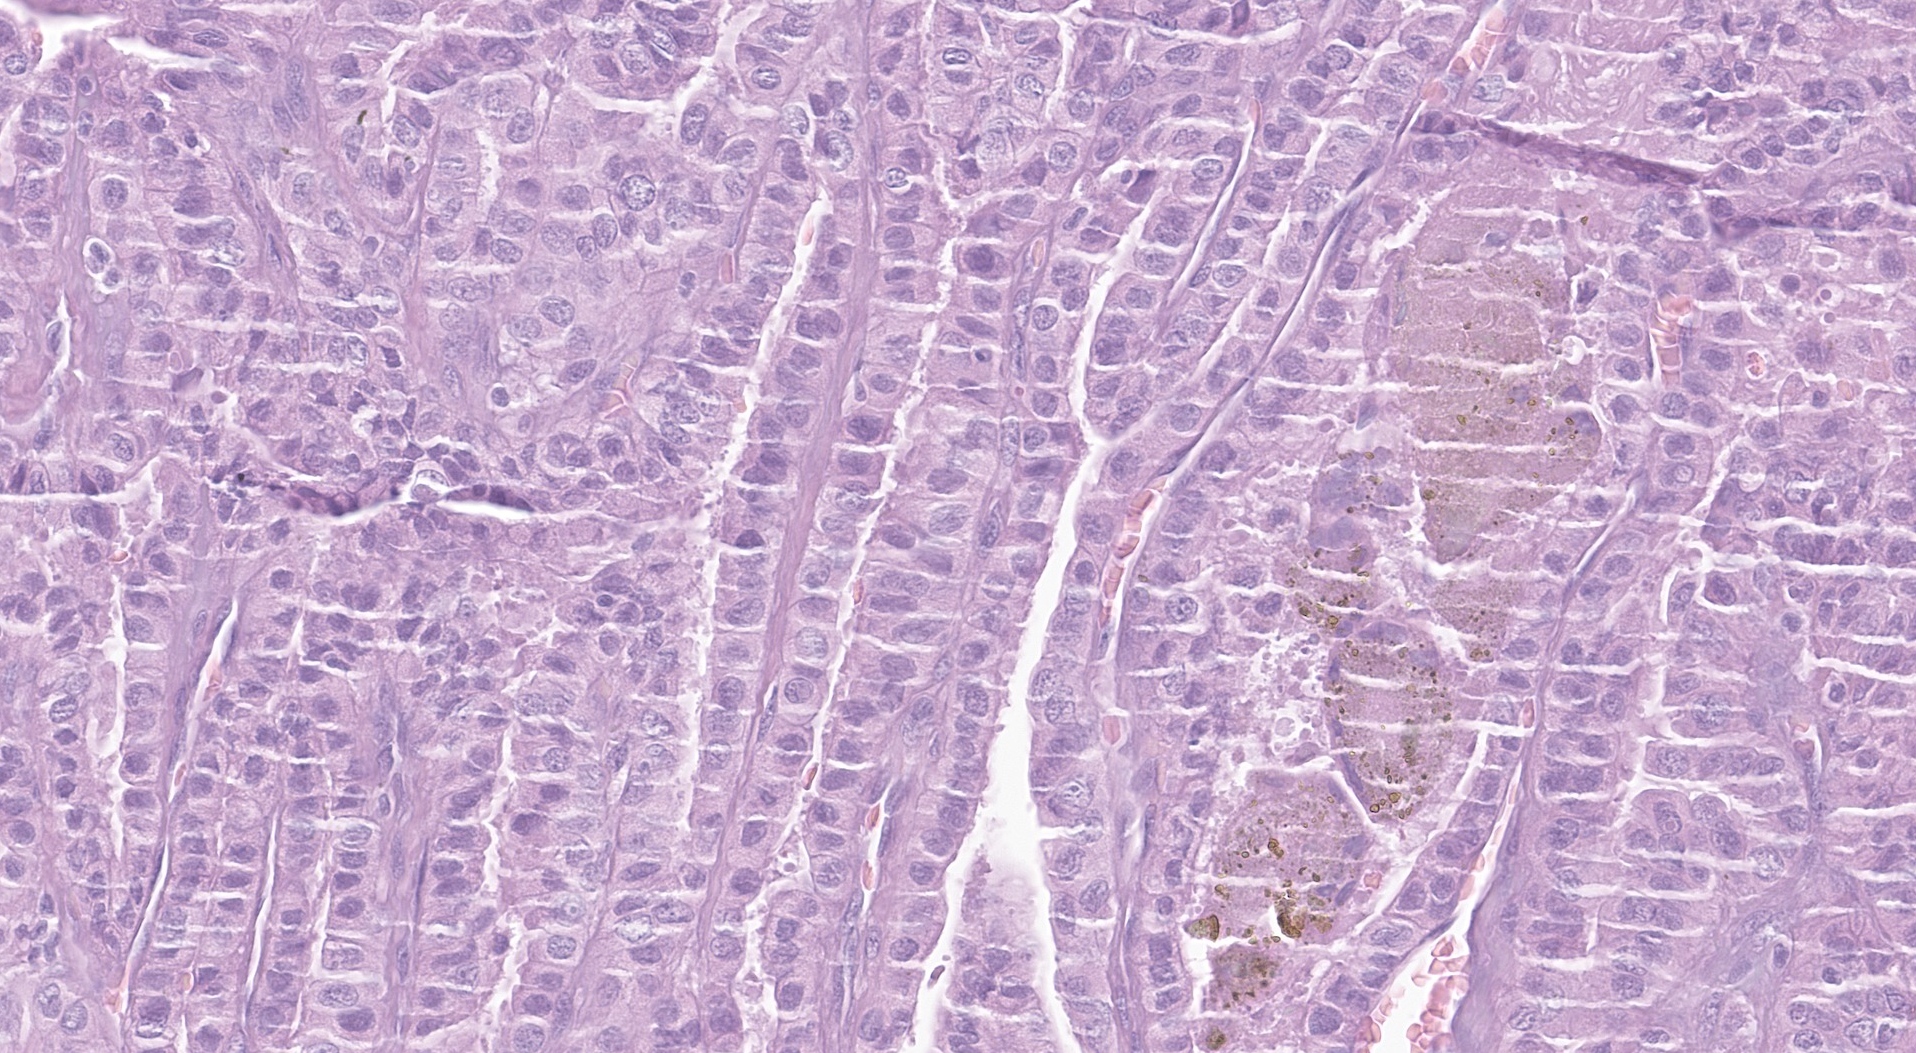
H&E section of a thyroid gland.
Findings: features of papillary thyroid carcinoma (PTC).